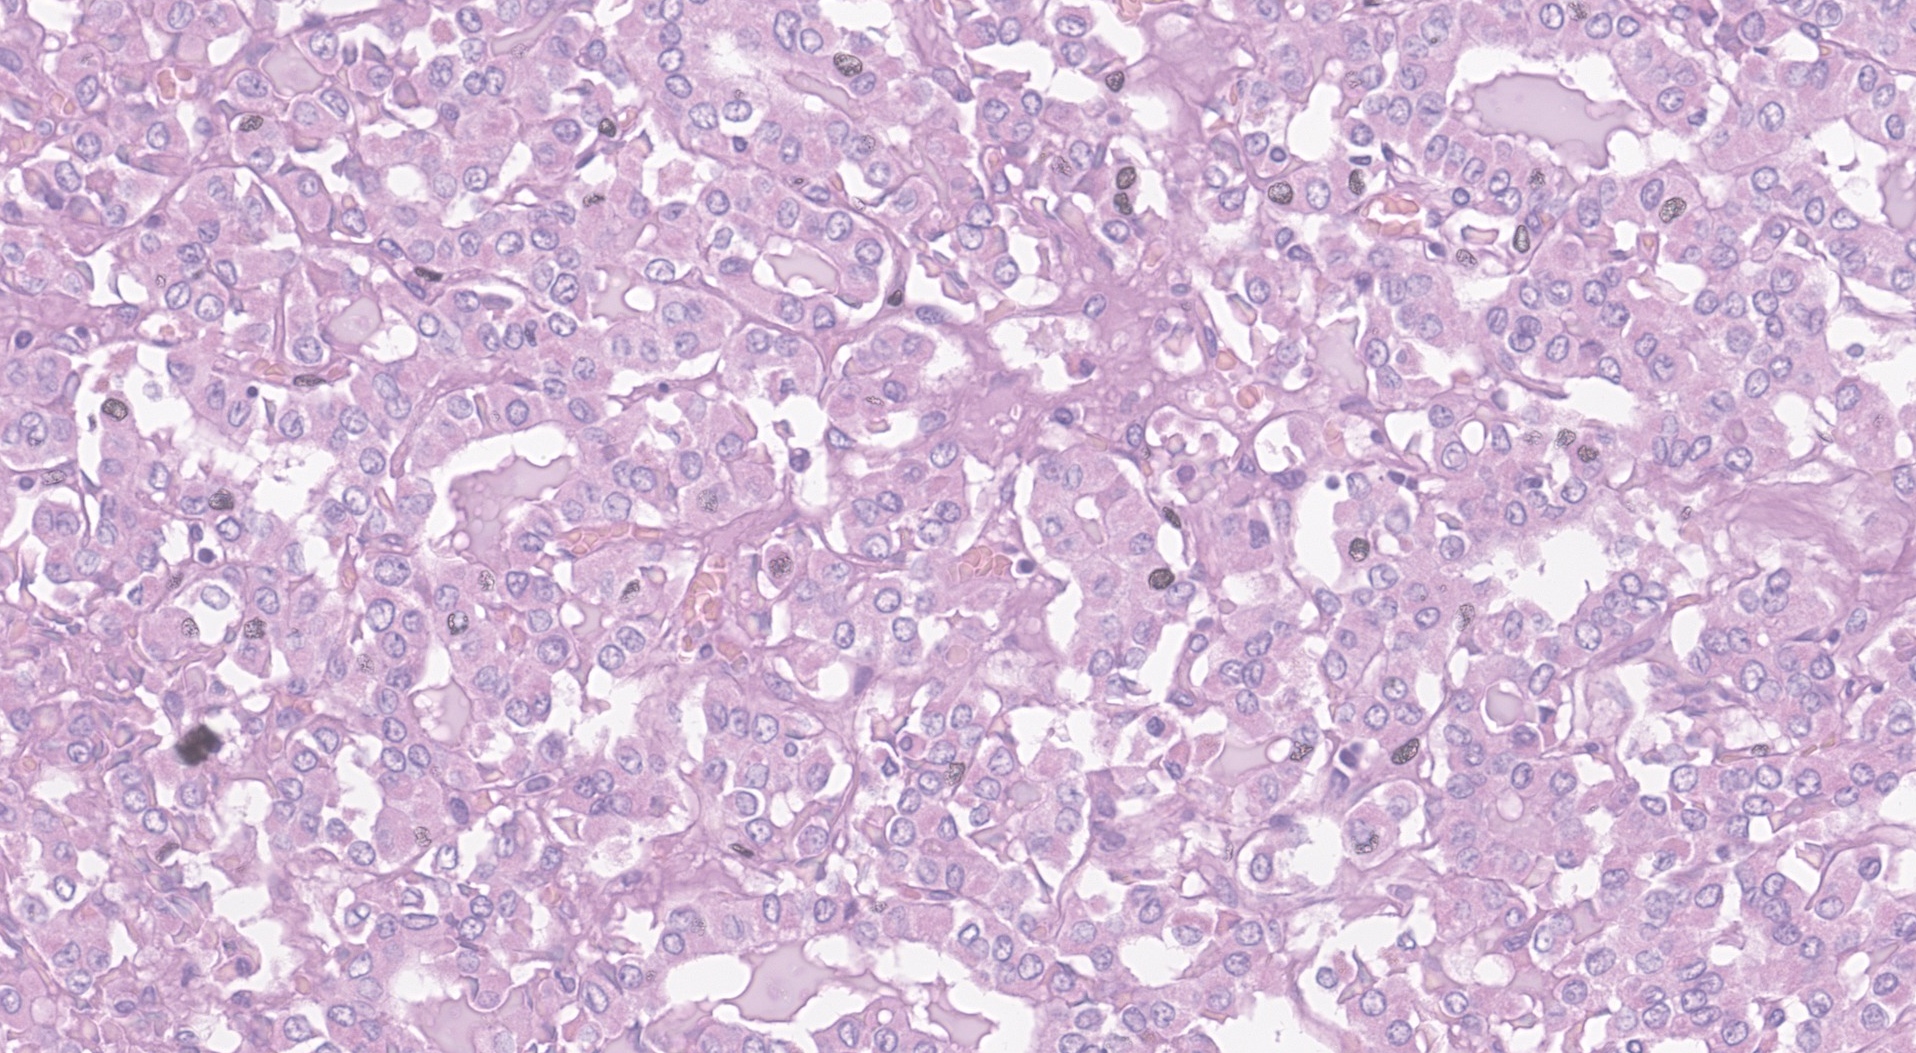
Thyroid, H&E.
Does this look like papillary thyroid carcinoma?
Yes. The tissue shows features of papillary thyroid carcinoma.